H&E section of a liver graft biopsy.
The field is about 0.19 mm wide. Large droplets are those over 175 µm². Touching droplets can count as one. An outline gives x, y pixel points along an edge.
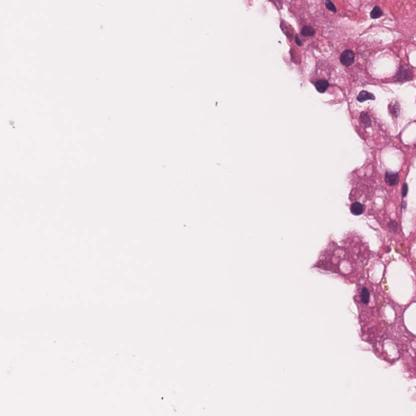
Fat droplets take up about 12% of the tissue in this field, mostly small droplets by area: 1 large droplet (about 3% of the tissue) and about 15 small droplets.
The large droplet:
392,260 387,264 385,268 384,284 392,298 403,304 406,304 409,302 412,295 412,273 409,266 404,261